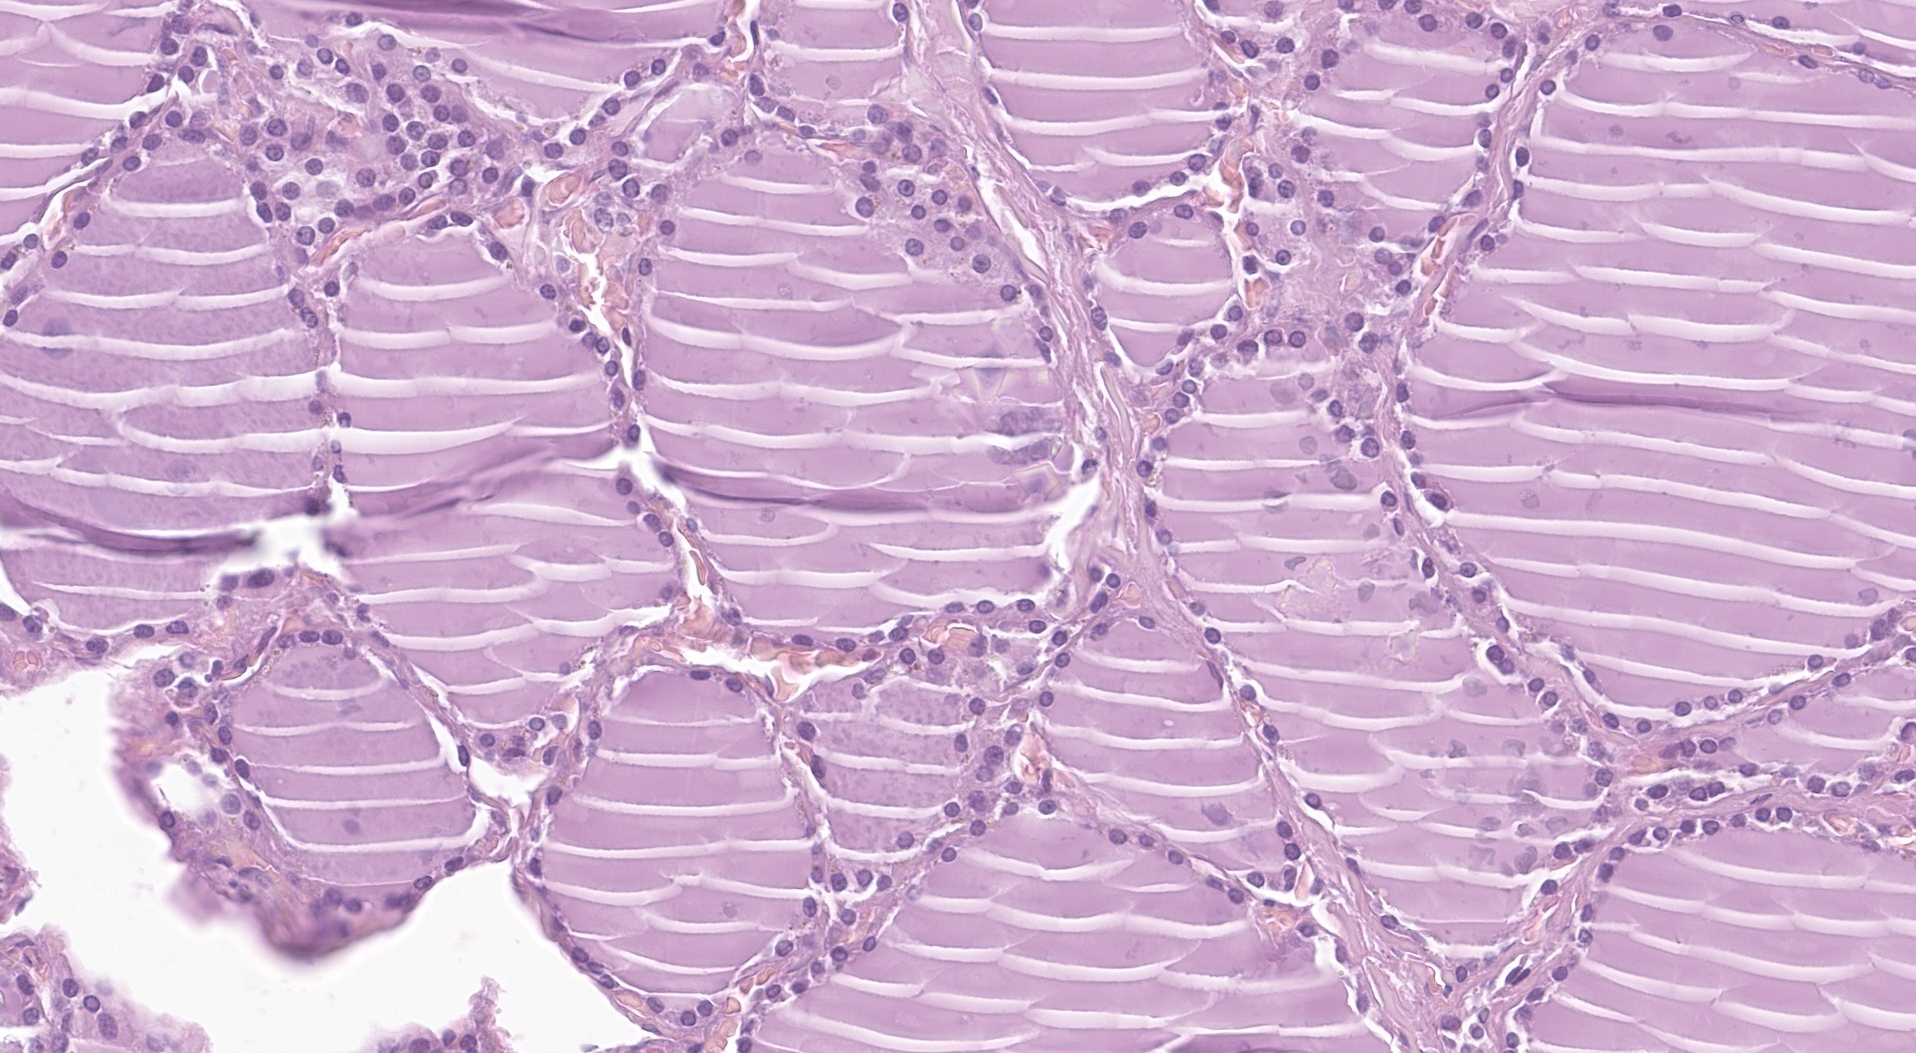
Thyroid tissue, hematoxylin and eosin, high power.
There are no features of papillary thyroid carcinoma.